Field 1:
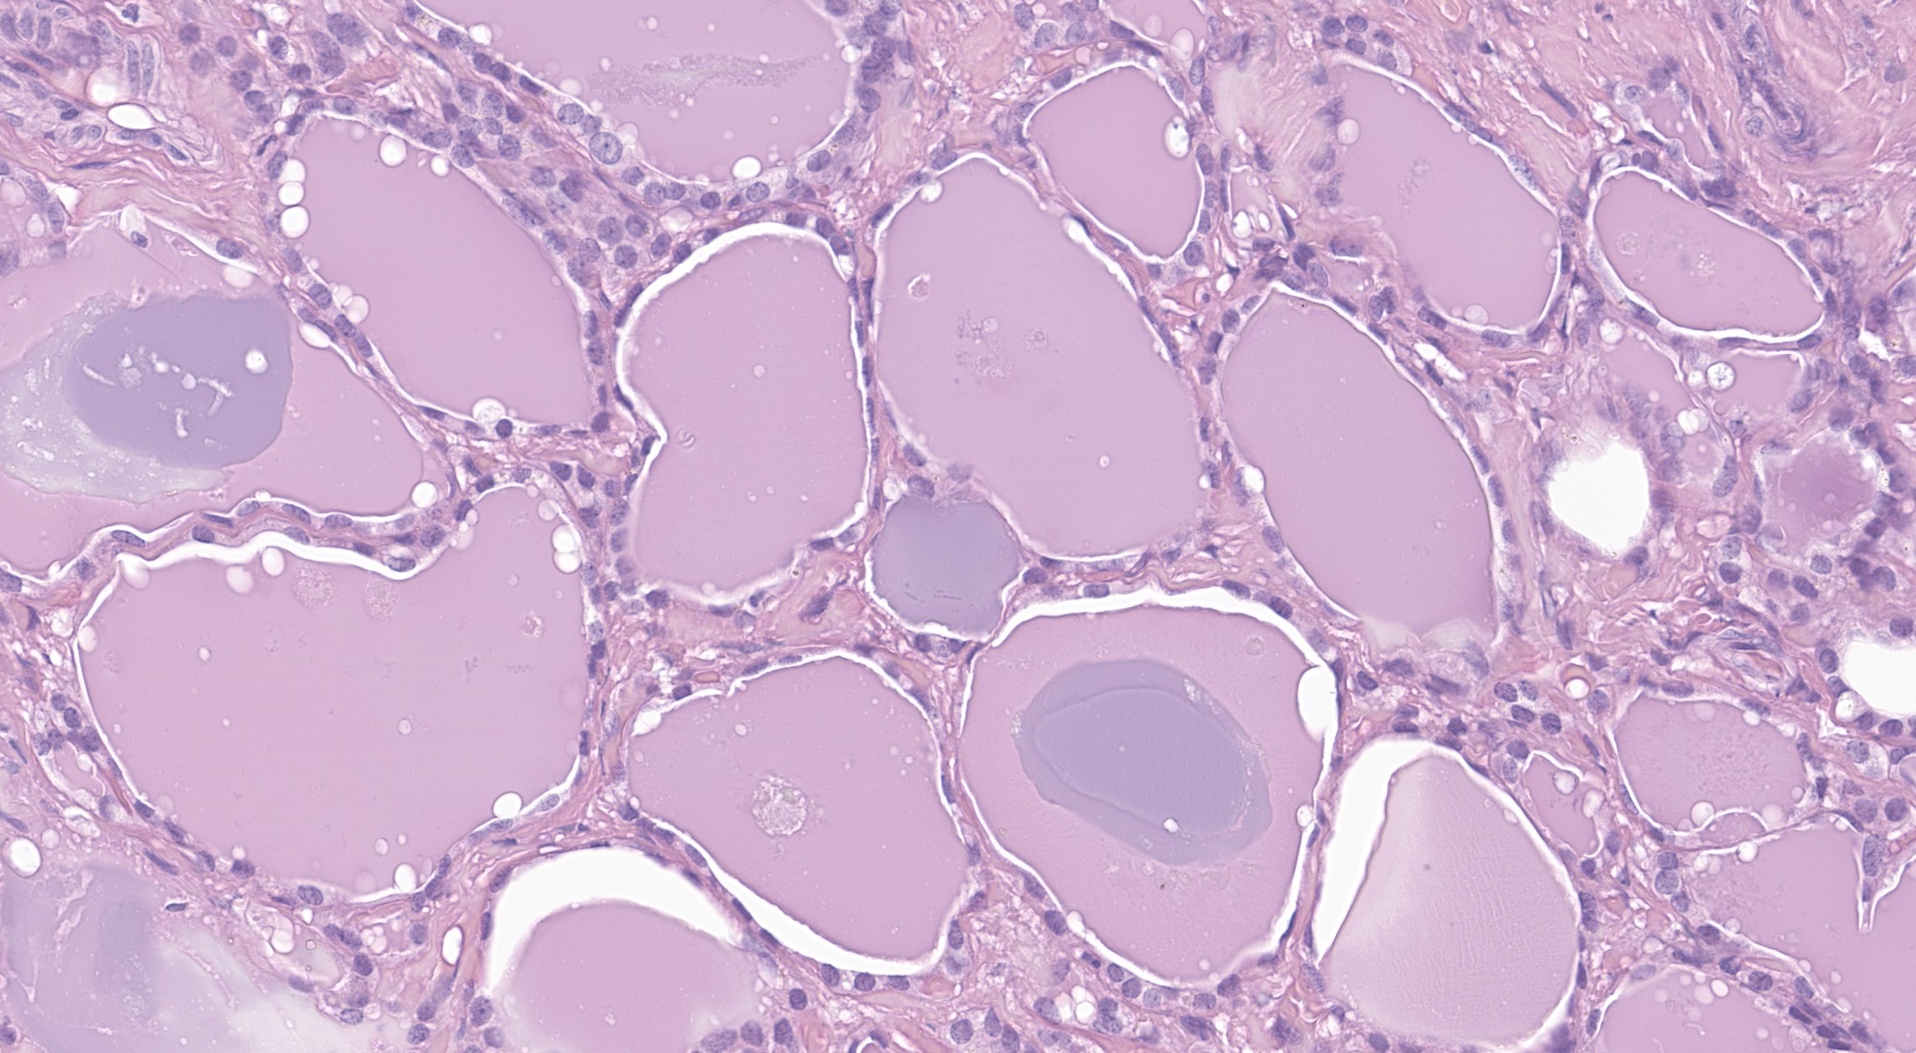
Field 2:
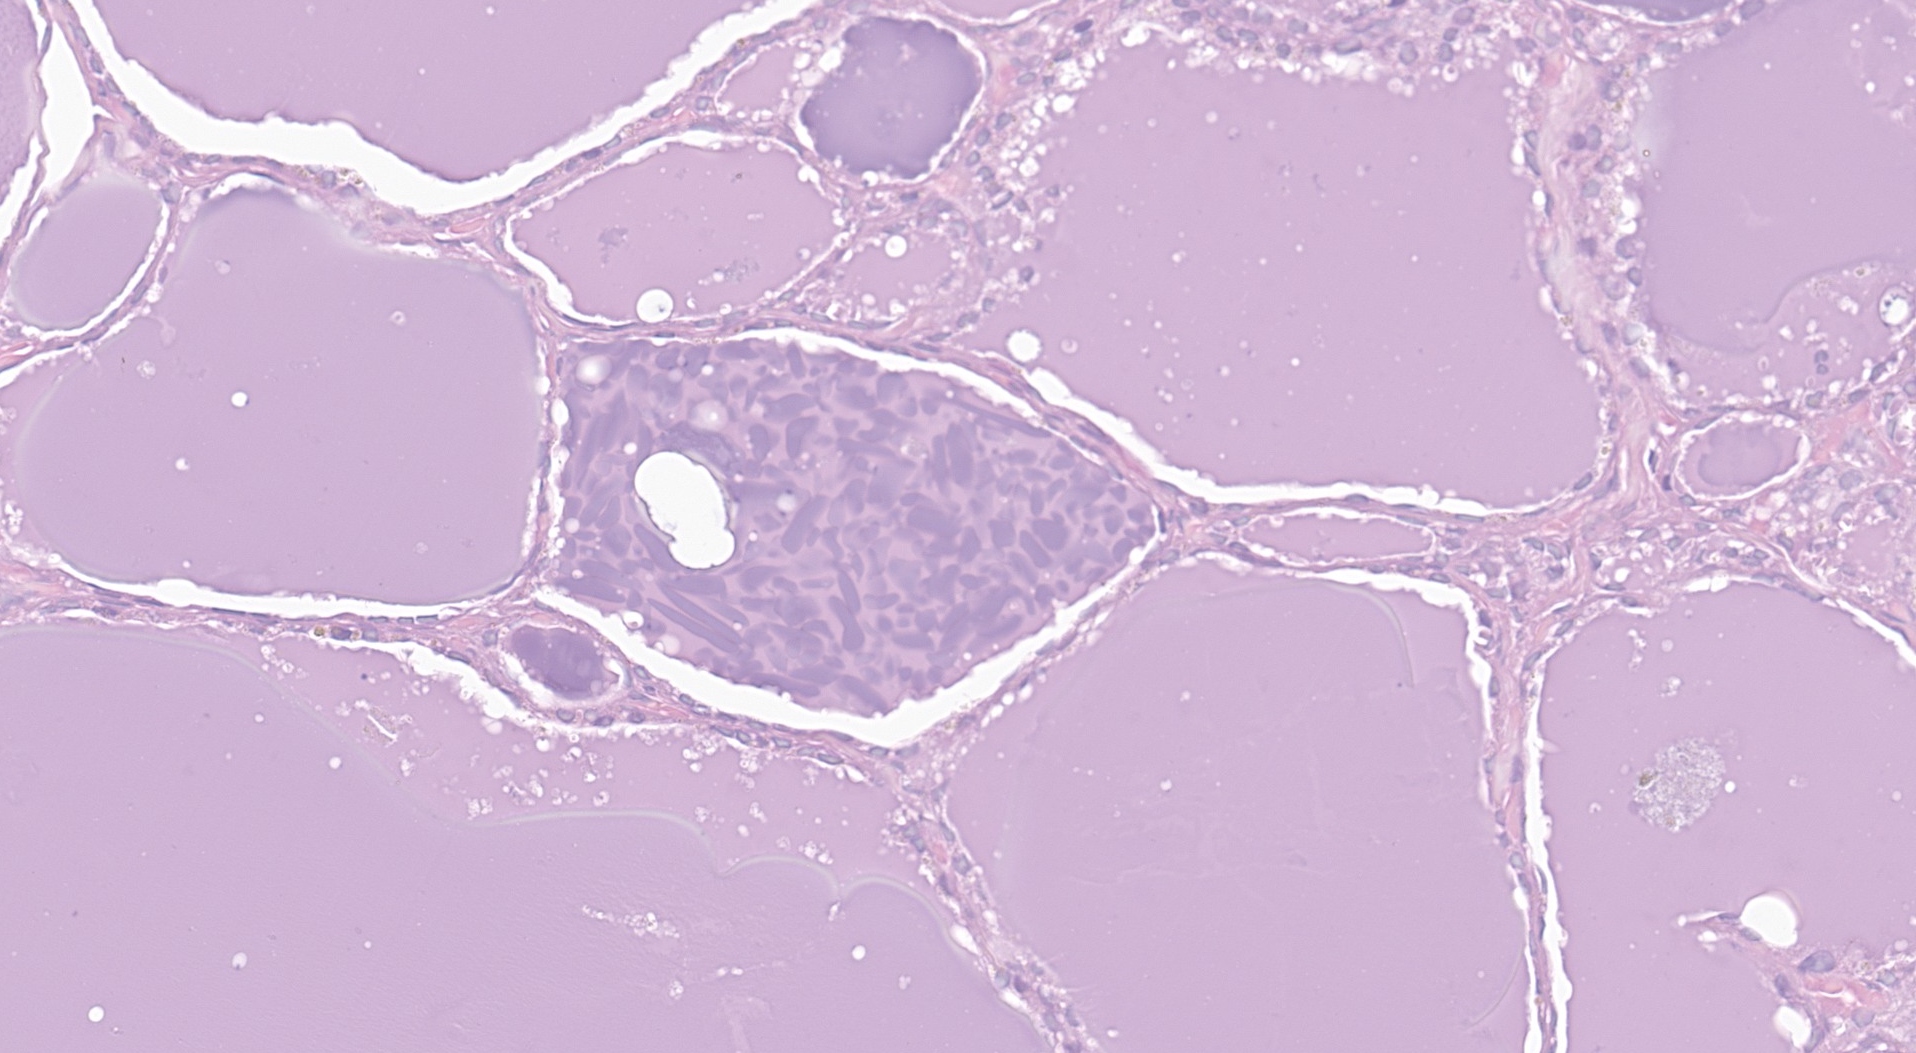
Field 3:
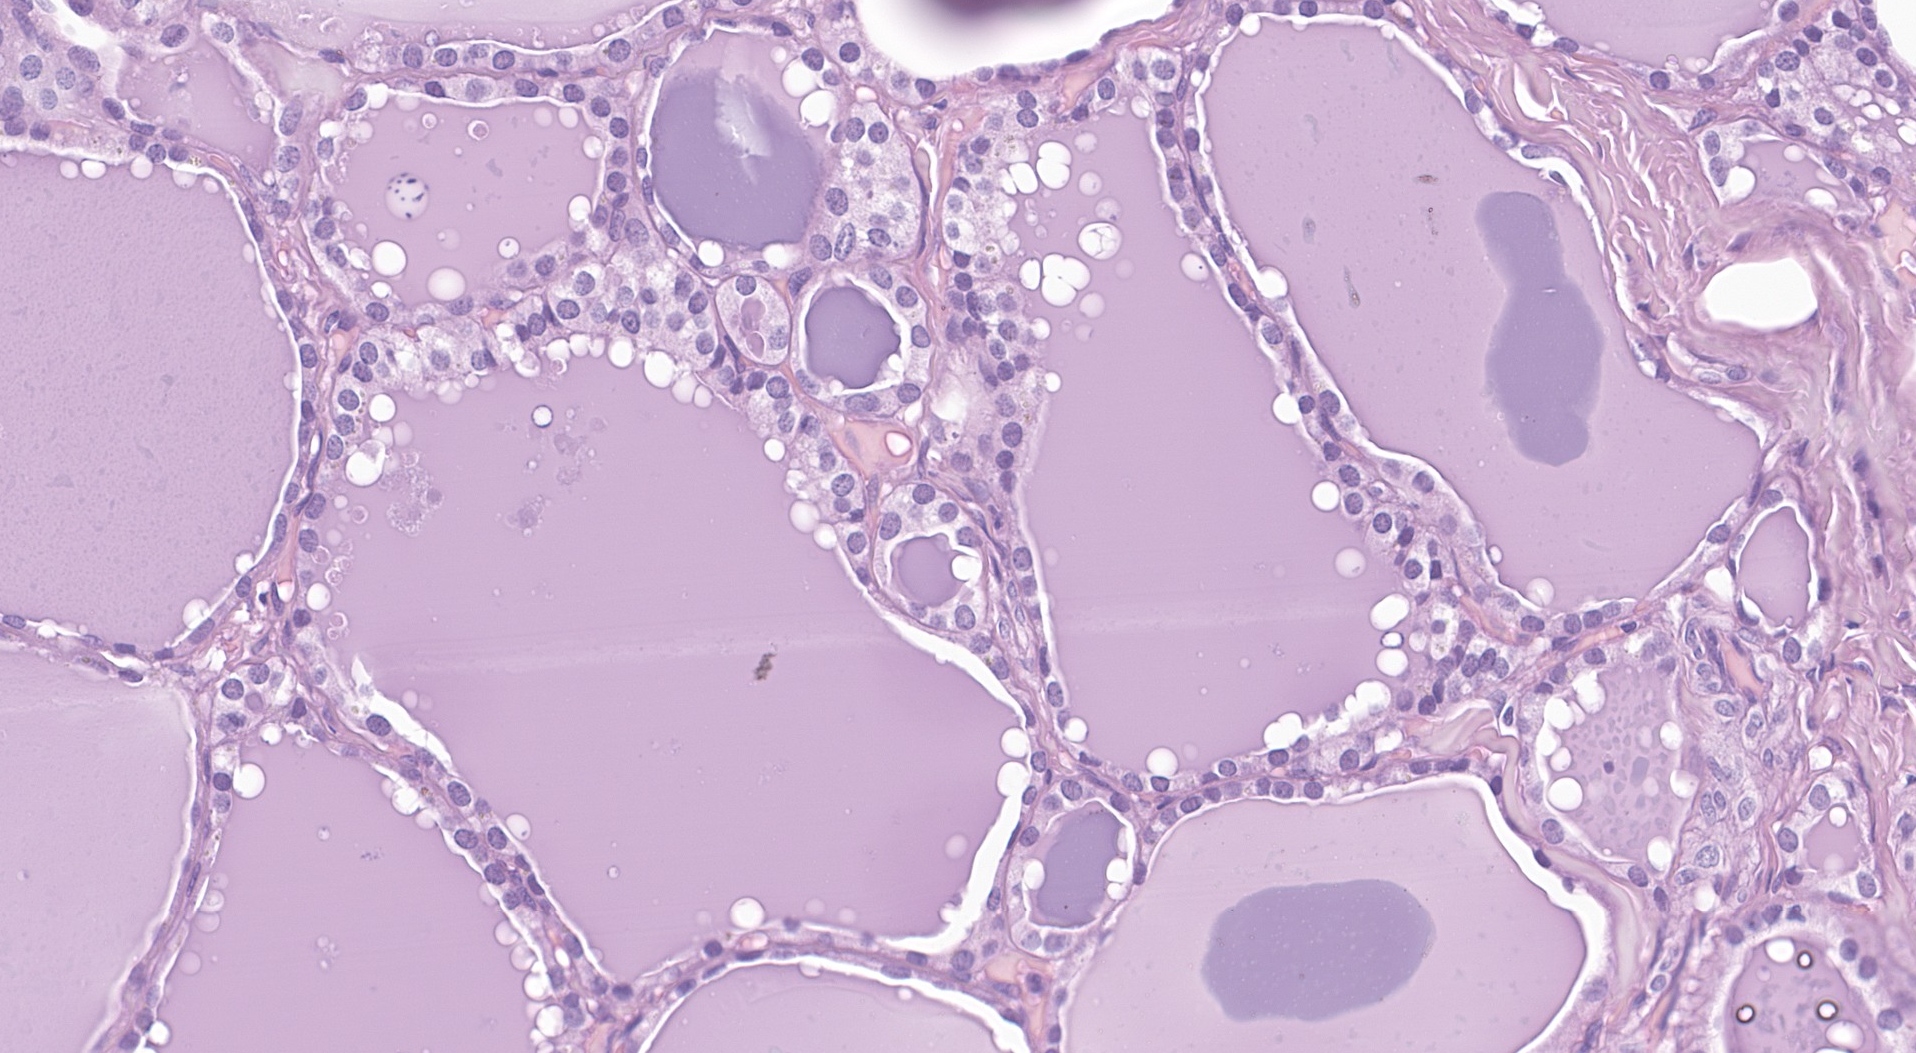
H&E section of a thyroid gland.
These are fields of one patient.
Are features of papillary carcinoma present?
No. This thyroid tissue does not look like papillary carcinoma.